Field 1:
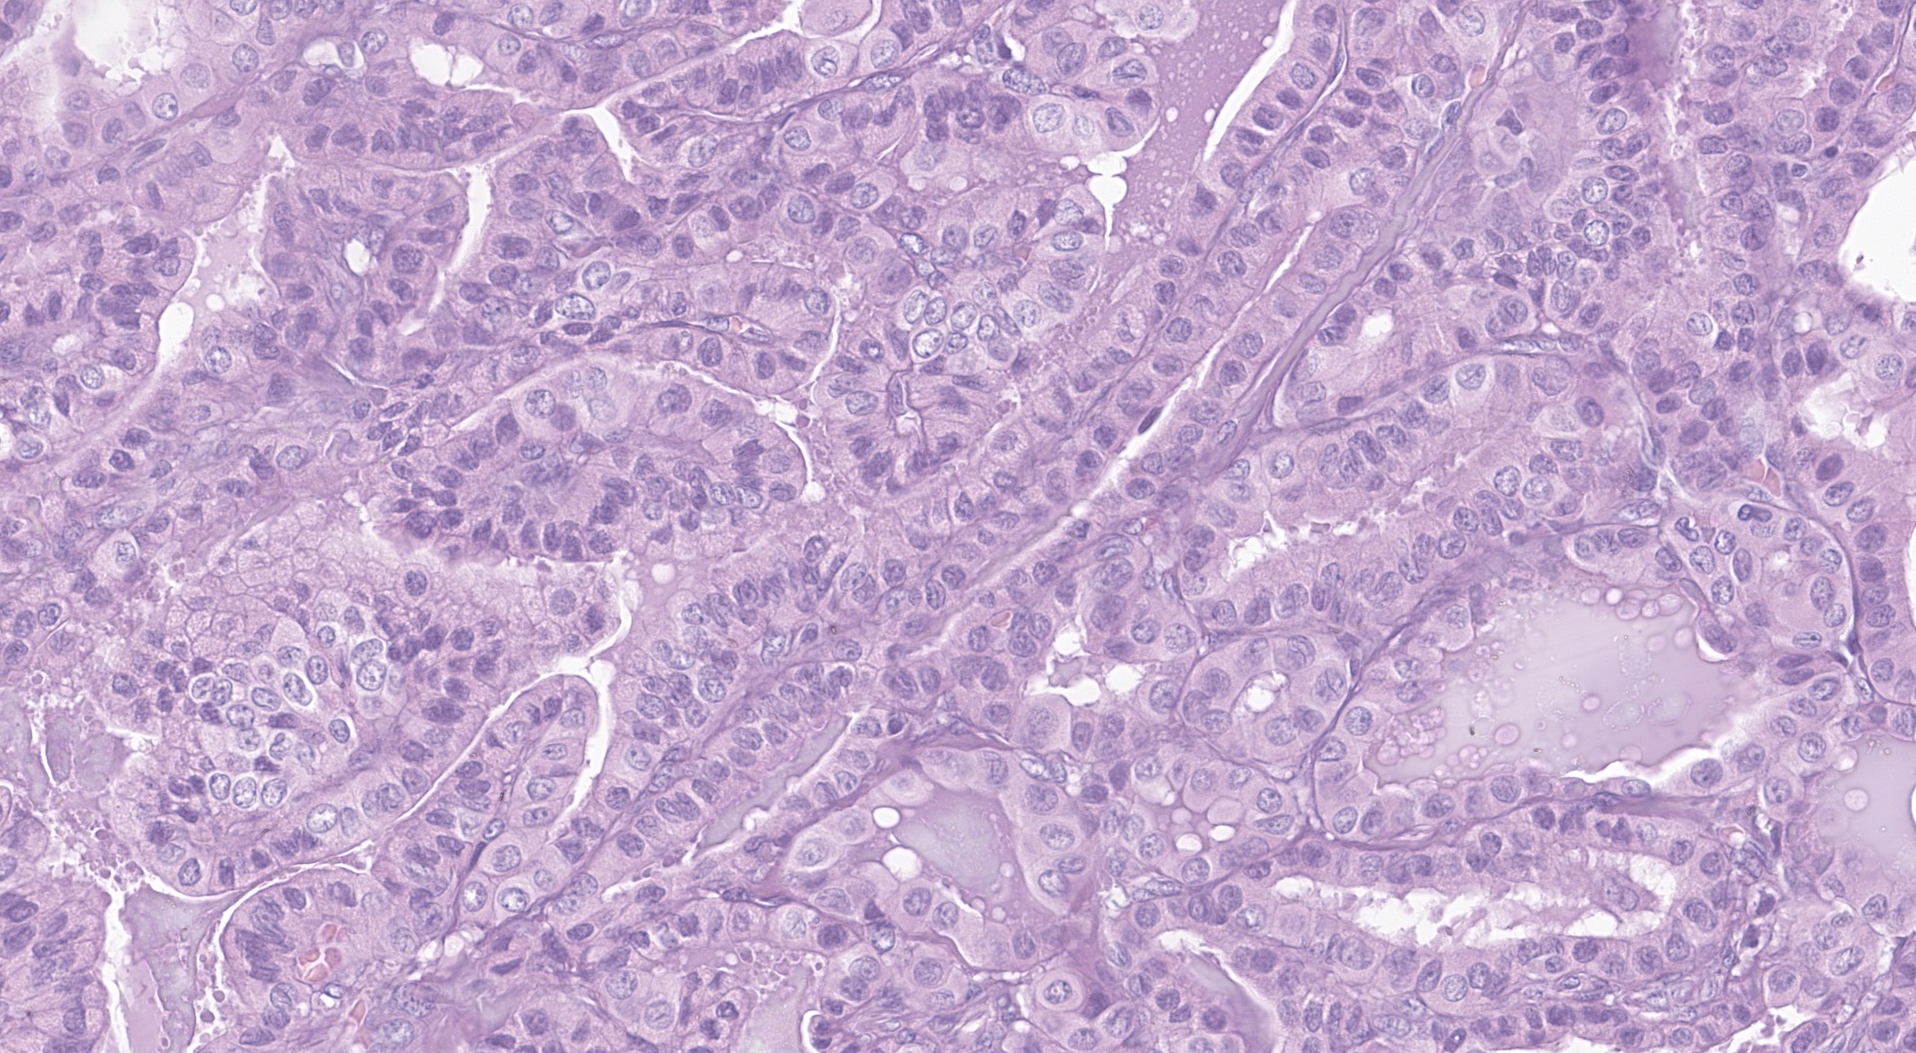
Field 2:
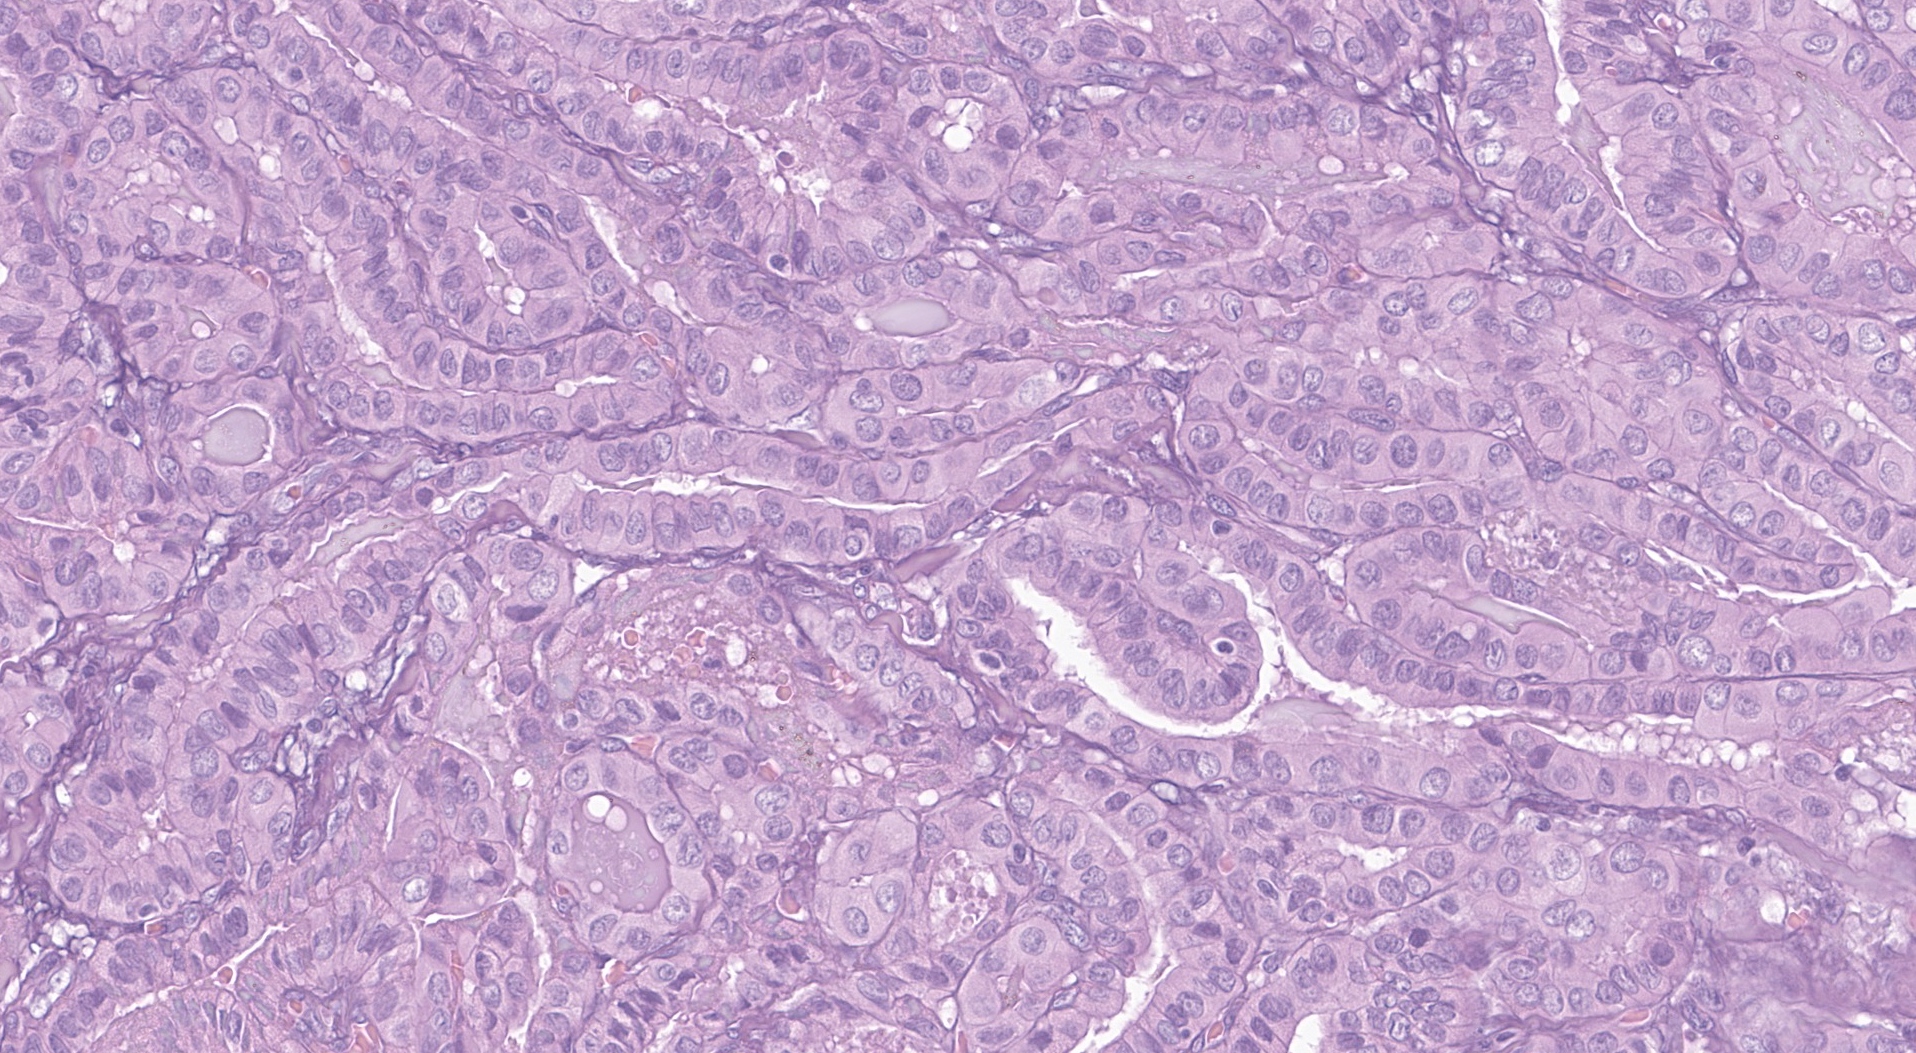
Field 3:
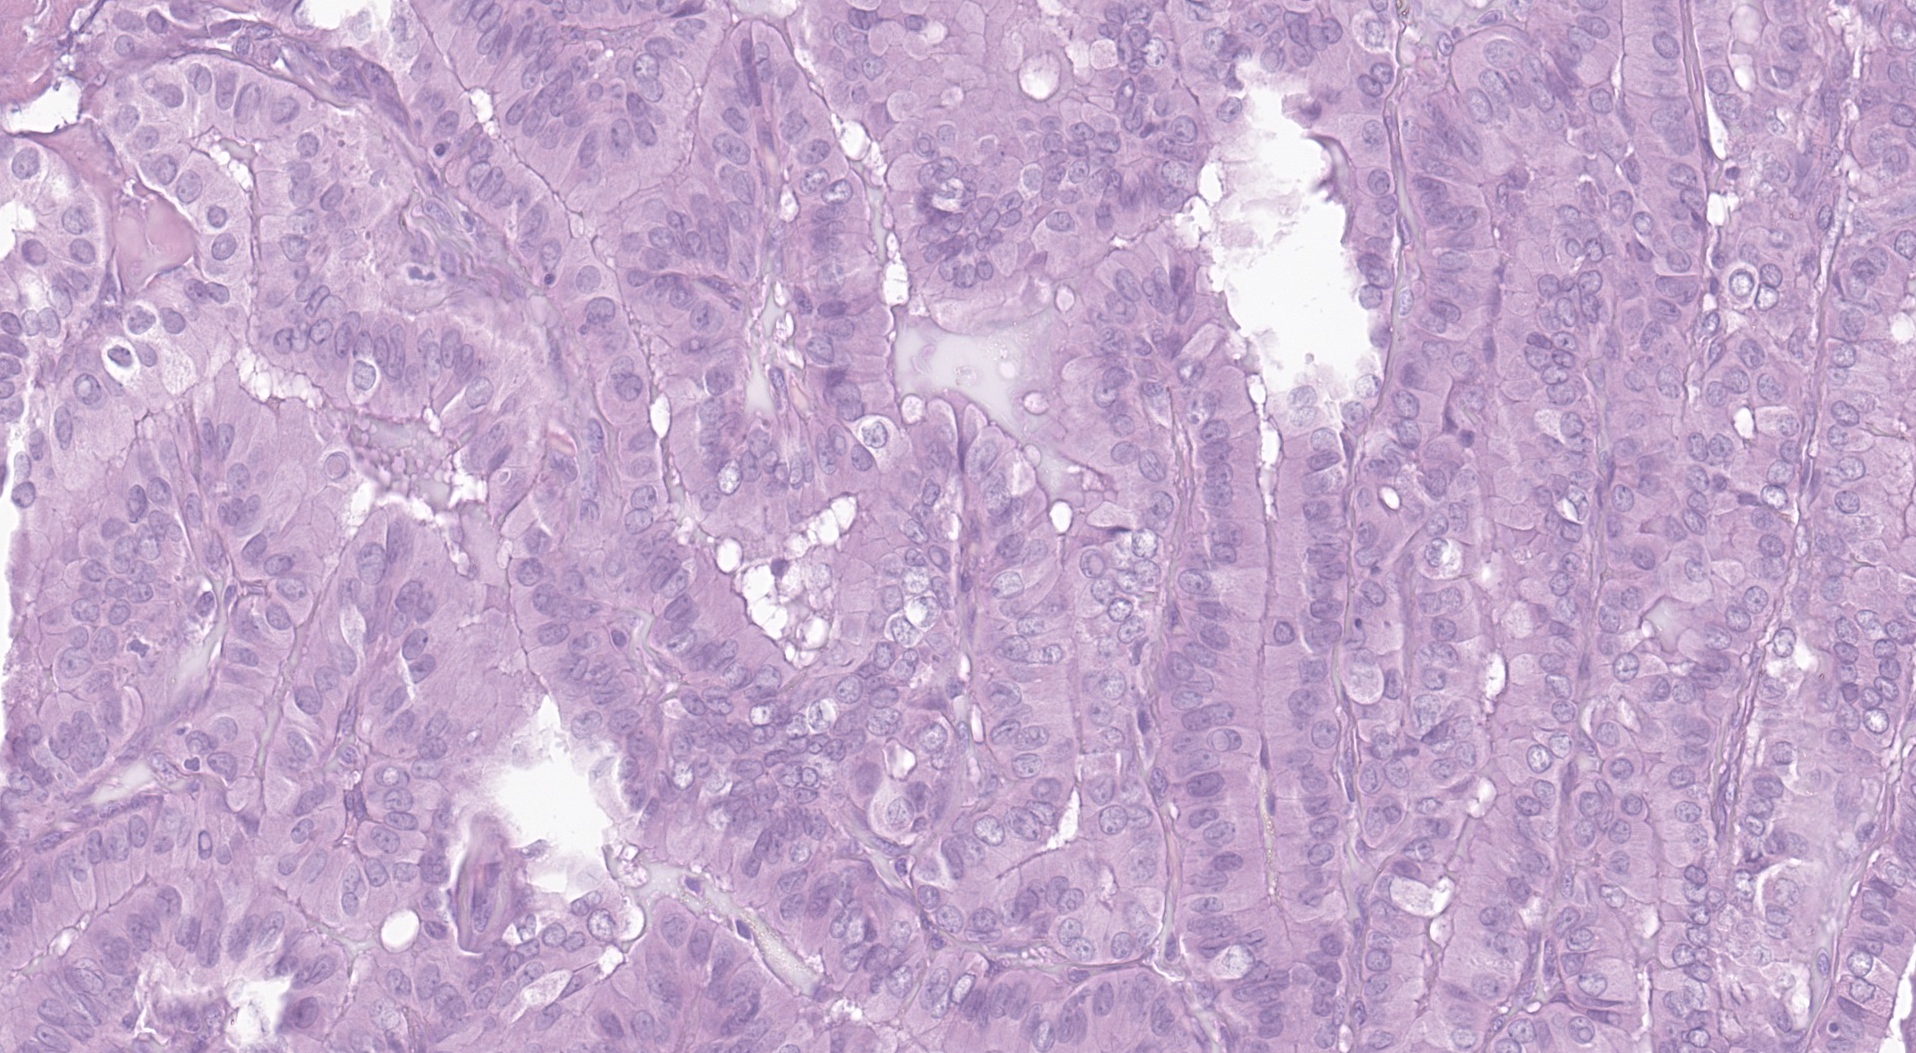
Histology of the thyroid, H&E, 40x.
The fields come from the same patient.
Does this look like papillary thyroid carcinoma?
Yes. The appearance is that of papillary thyroid carcinoma.